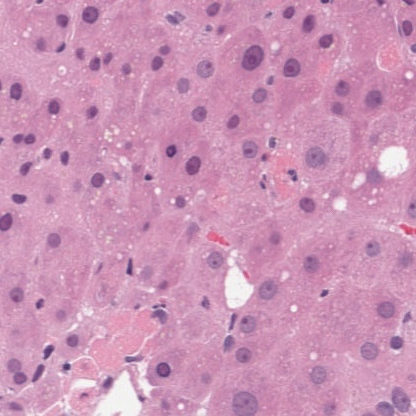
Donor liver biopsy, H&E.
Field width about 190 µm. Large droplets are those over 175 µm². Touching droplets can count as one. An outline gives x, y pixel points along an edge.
Fat droplets take up about 1.2% of the tissue in this field, a mix of large and small droplets: 1 large droplet (about 0.5% of the tissue) and about 35 small droplets.
The large droplet:
(376, 152) (375, 154) (375, 168) (379, 173) (402, 174) (407, 170) (409, 163) (406, 152) (400, 146) (385, 145)